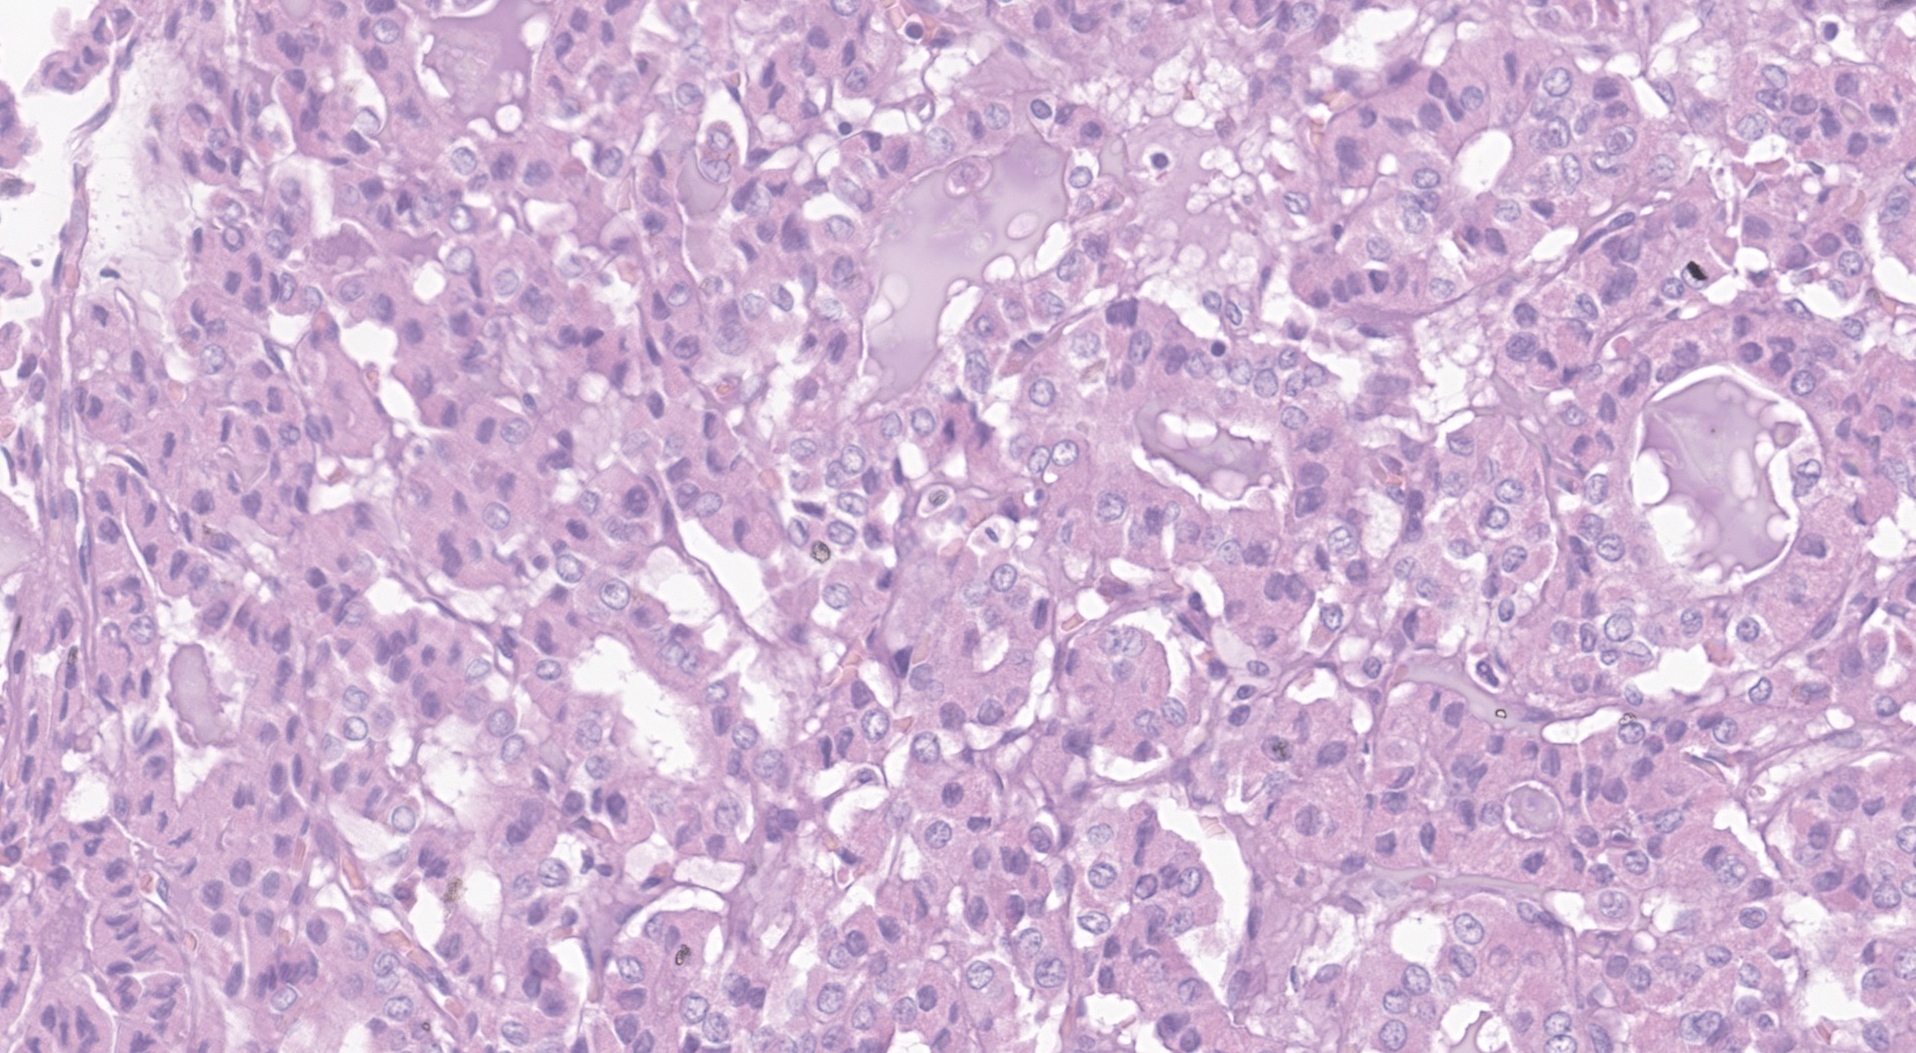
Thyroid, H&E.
The findings are consistent with papillary carcinoma of the thyroid.